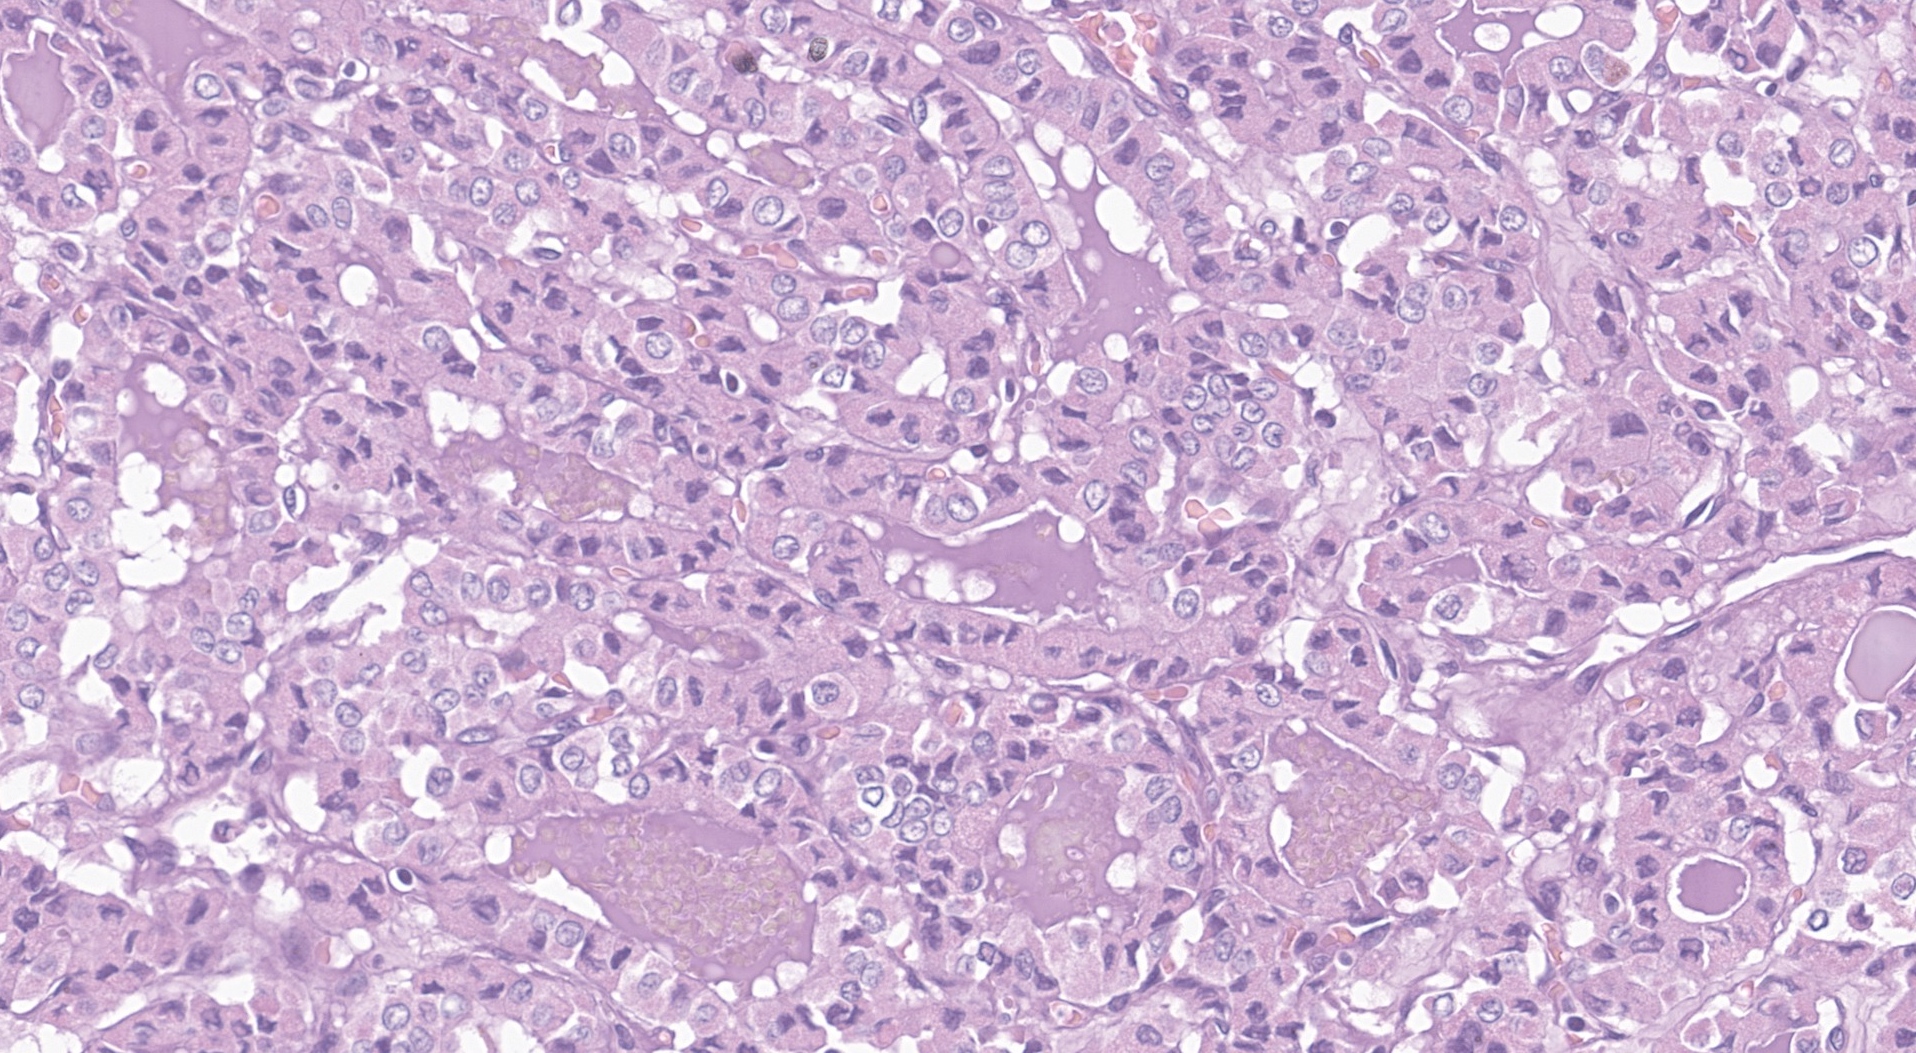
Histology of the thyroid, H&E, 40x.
Microscopy: features of papillary thyroid carcinoma.